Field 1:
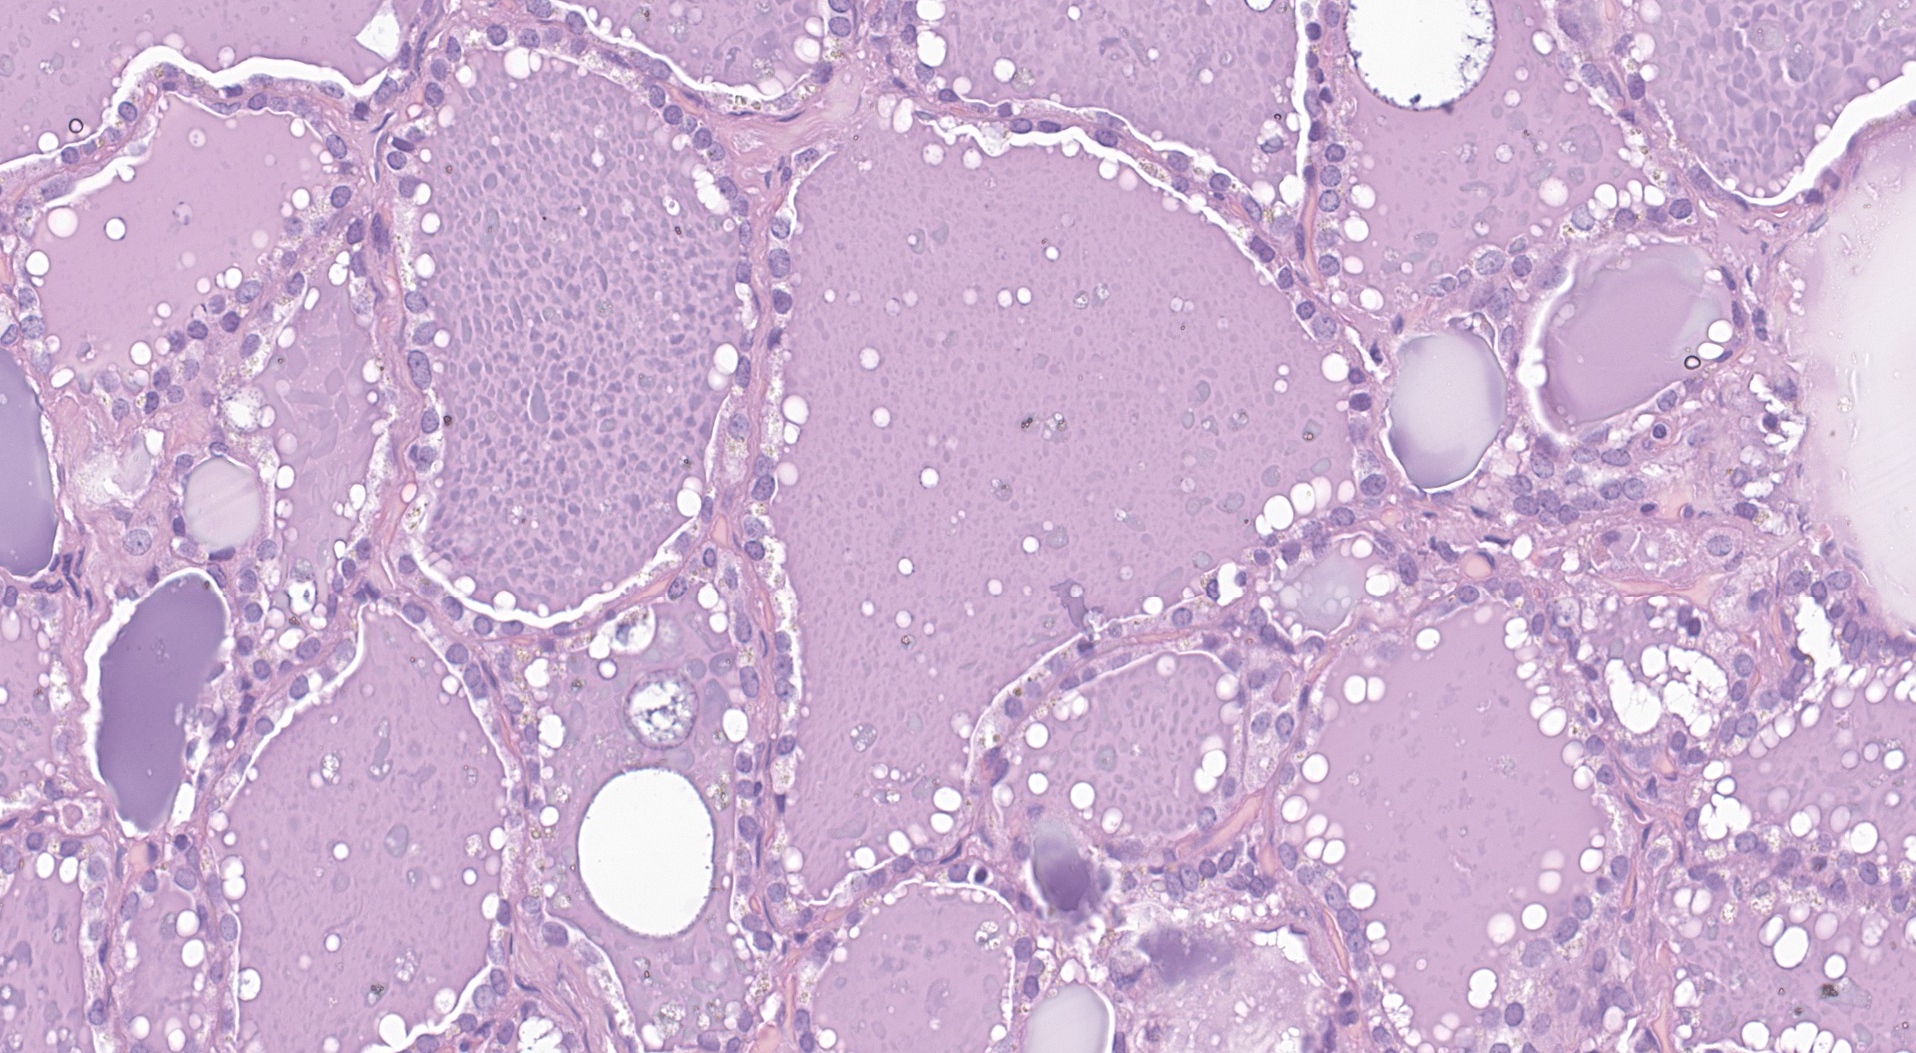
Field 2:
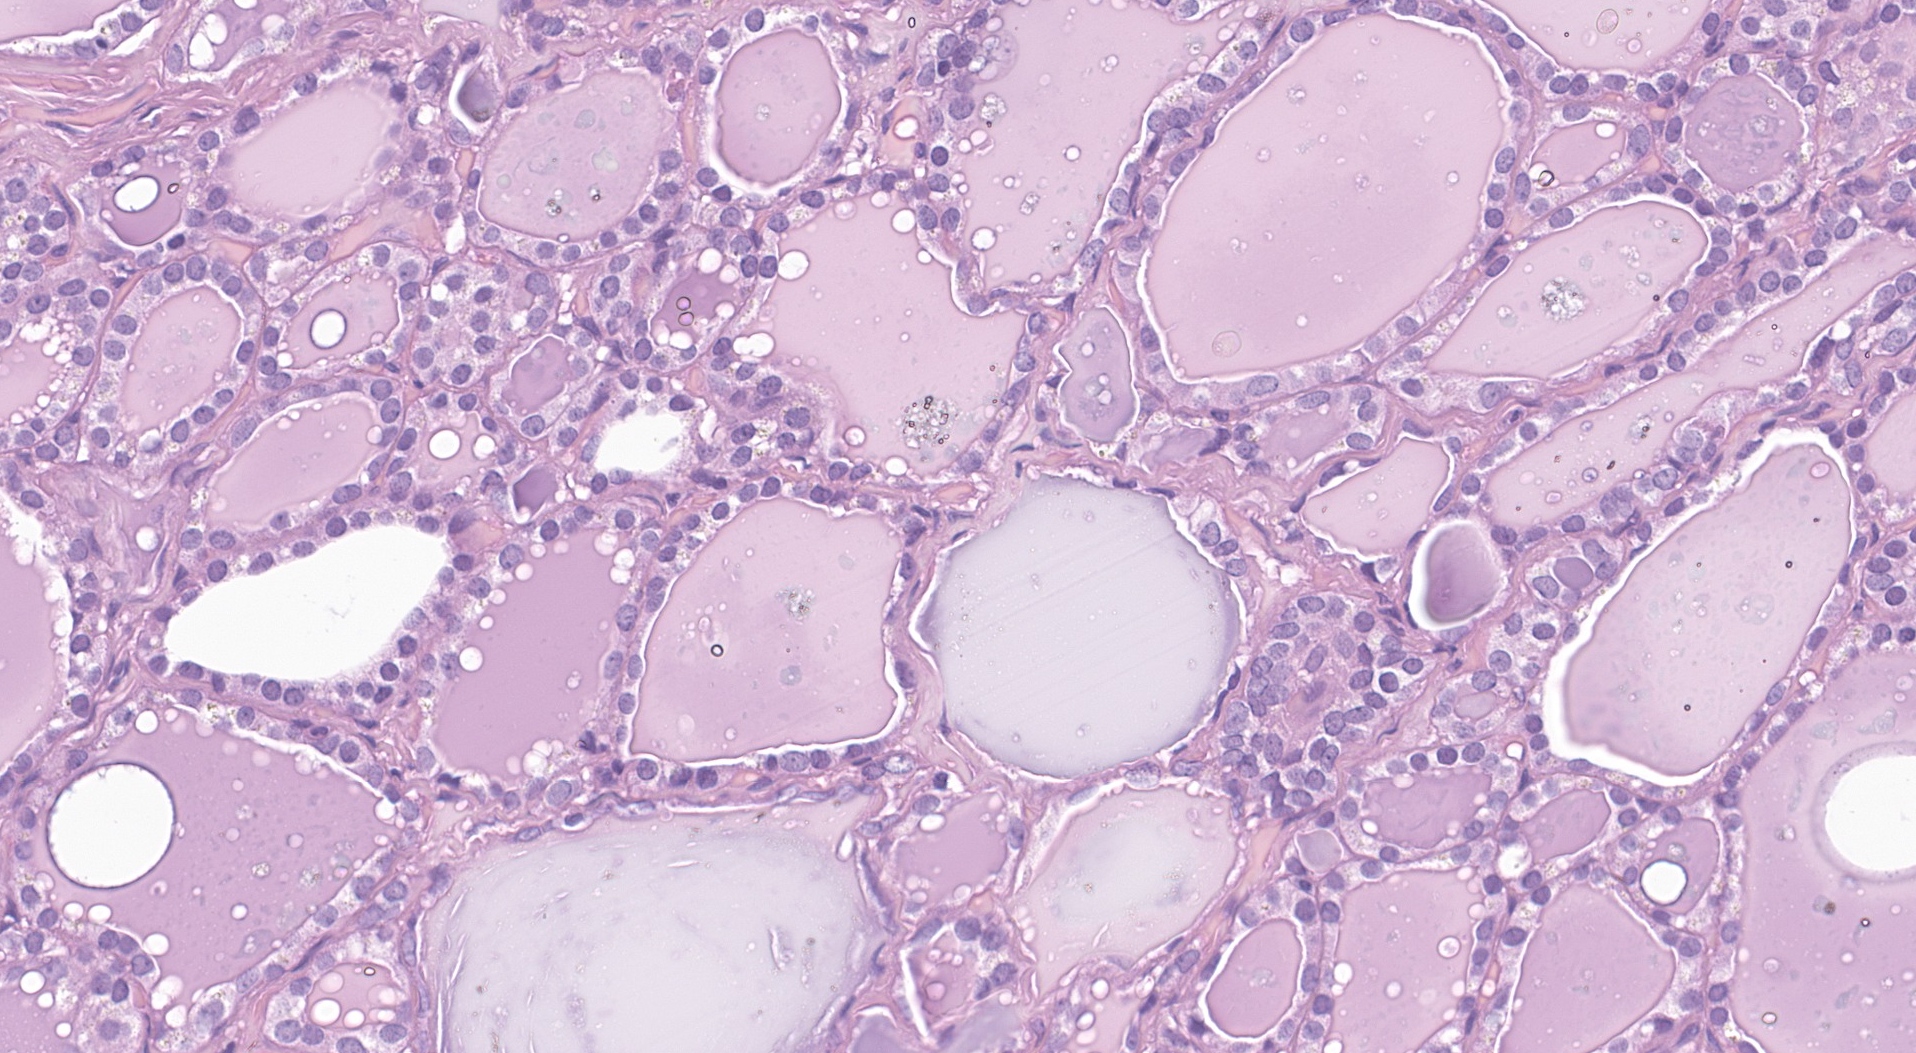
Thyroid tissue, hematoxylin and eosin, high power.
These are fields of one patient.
This thyroid tissue does not look like papillary carcinoma.